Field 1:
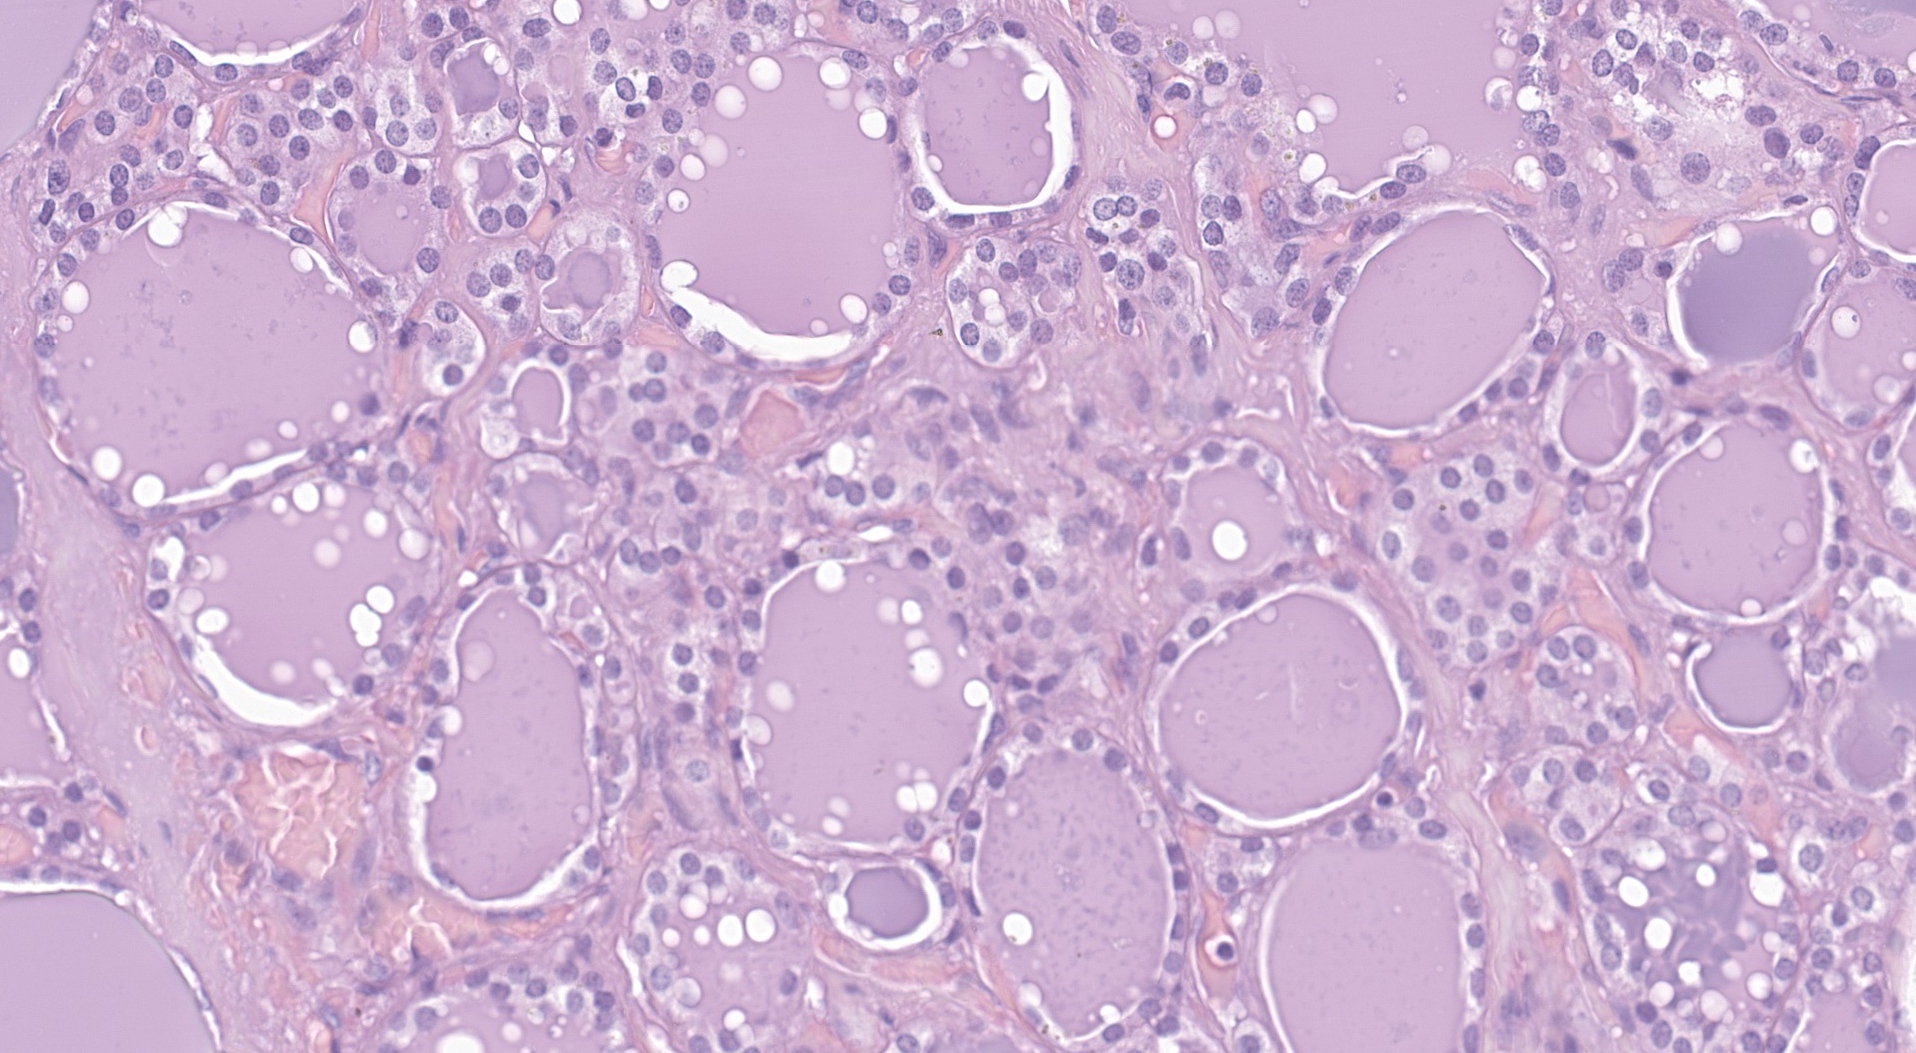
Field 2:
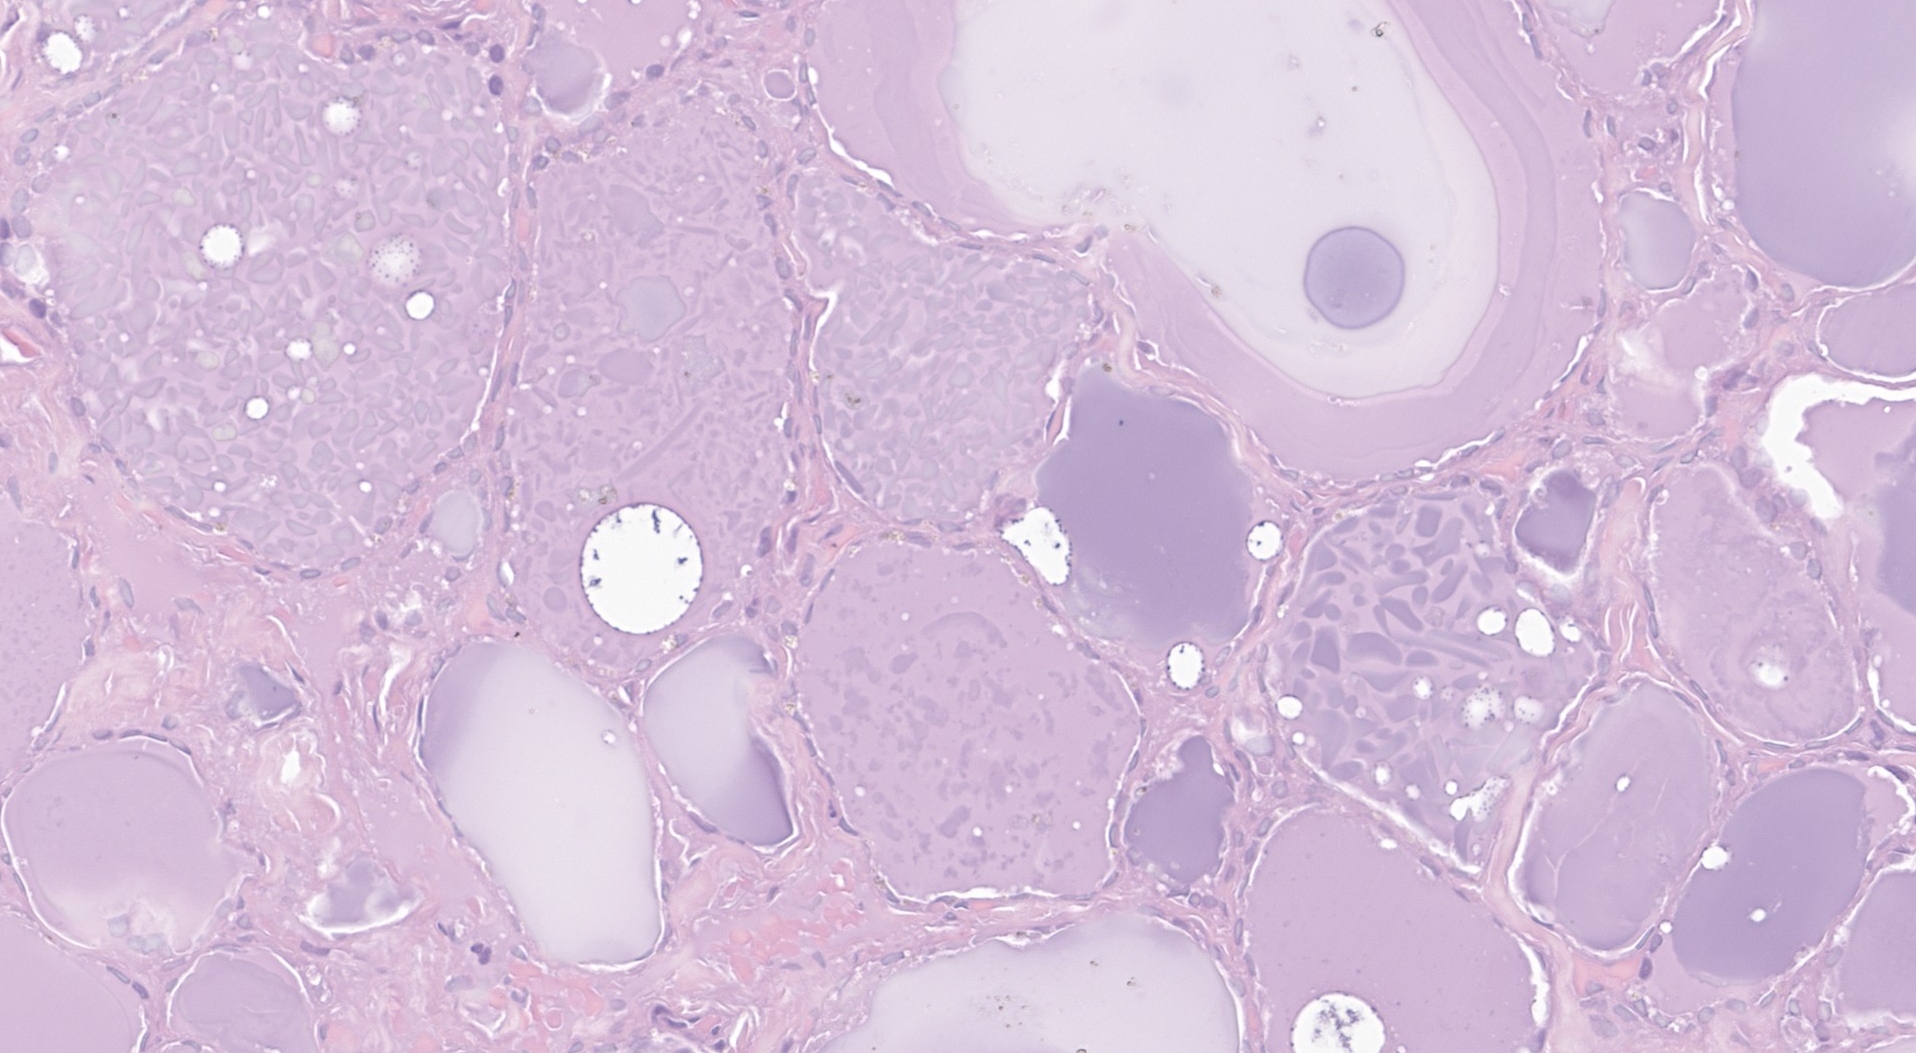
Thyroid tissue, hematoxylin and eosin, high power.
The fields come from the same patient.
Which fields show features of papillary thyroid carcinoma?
None of them.